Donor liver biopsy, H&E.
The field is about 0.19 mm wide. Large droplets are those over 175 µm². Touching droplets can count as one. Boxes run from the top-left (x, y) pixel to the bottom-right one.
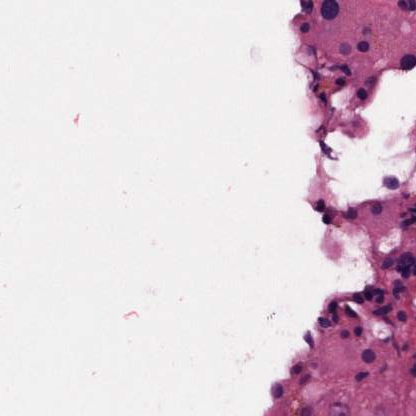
Steatosis: under 0.5% of the tissue area
Pattern: only small droplets
Droplets: 2 small droplets